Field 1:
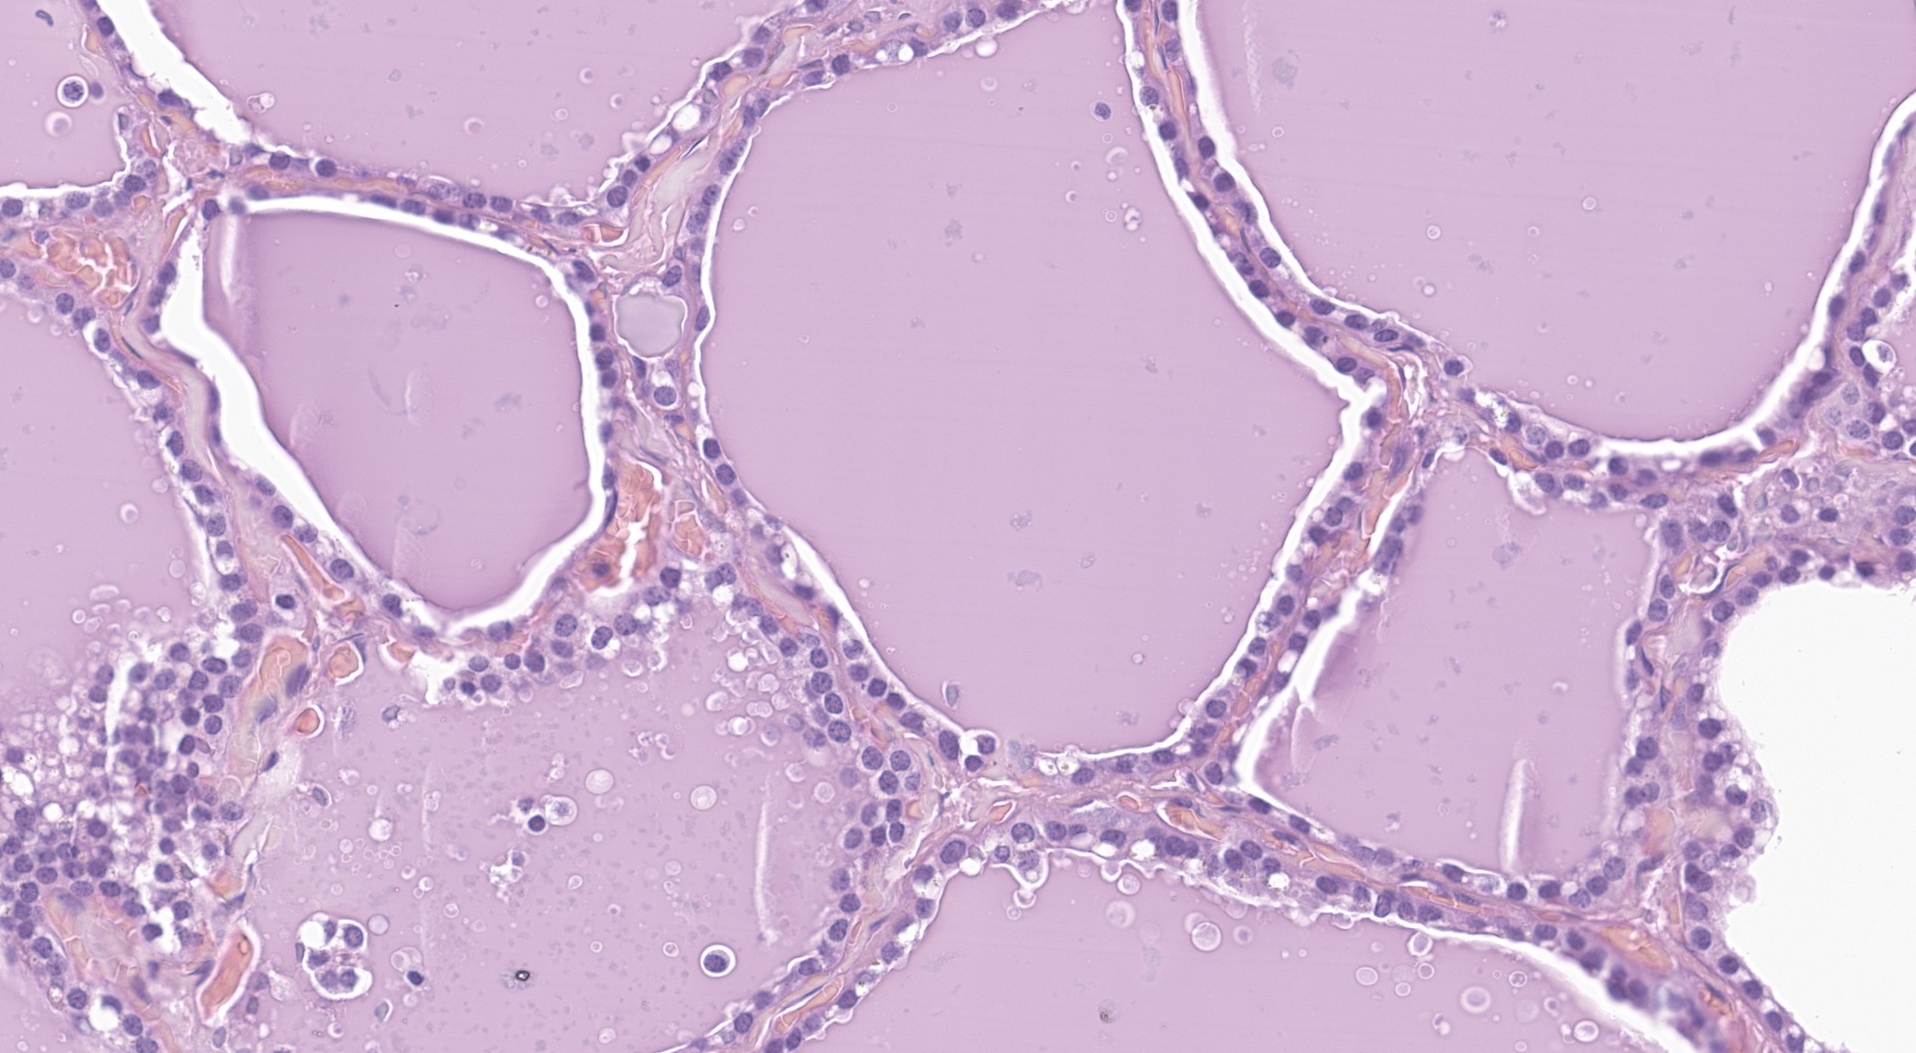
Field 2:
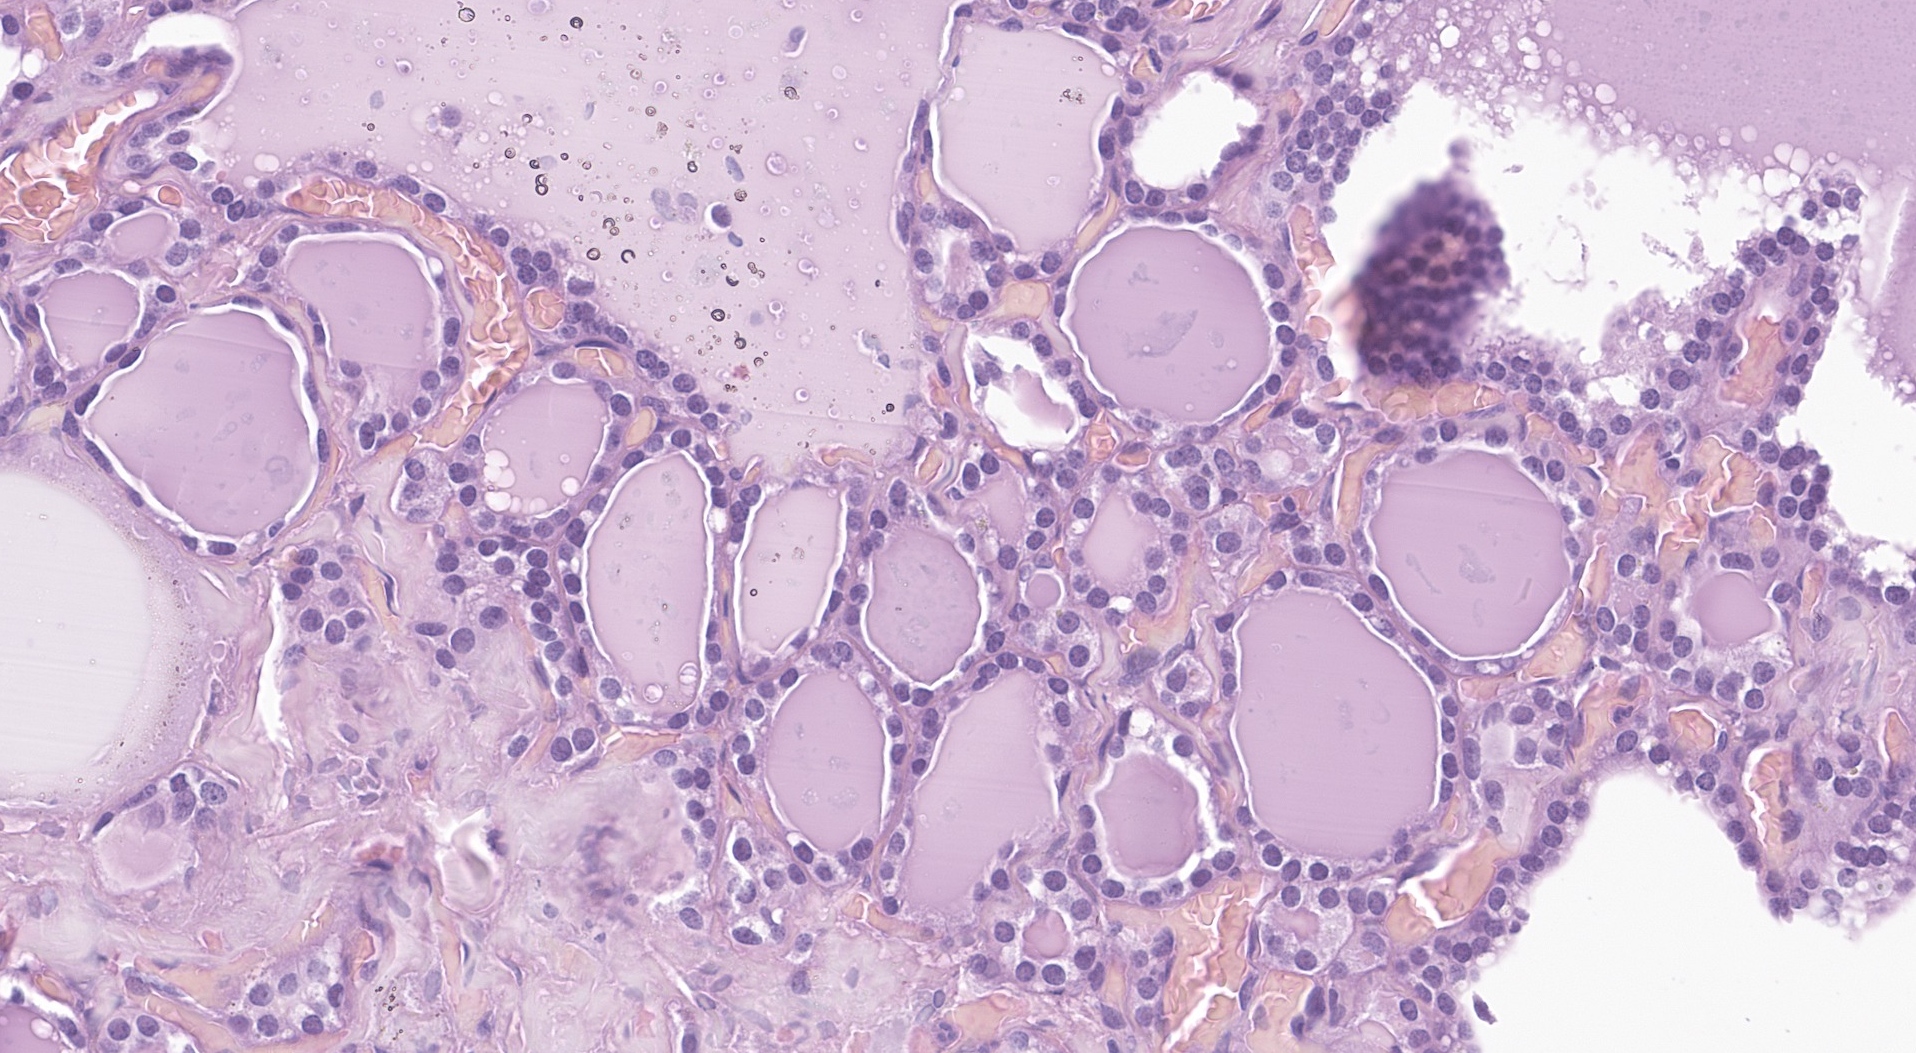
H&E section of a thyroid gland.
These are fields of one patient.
Field 1: thyroid tissue without features of papillary carcinoma.
Field 2: thyroid tissue without features of papillary carcinoma.